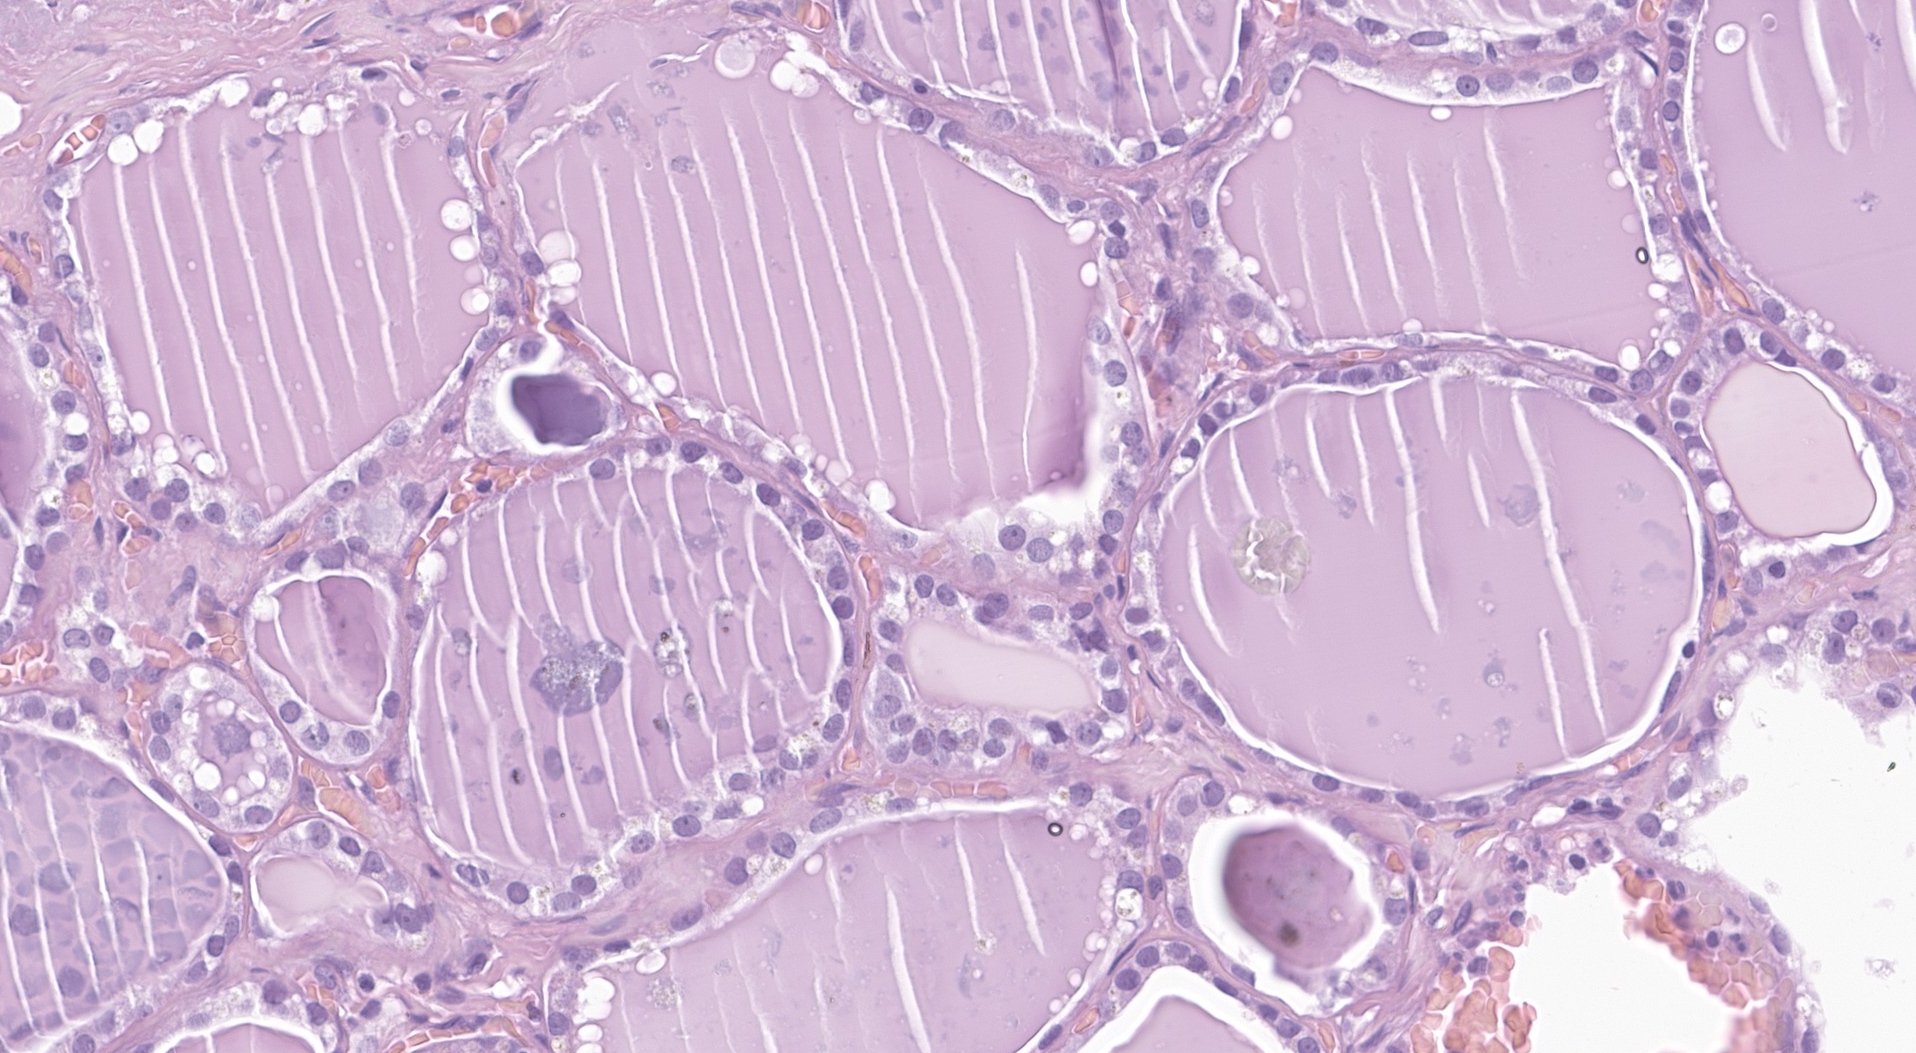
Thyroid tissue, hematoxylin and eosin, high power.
Features of papillary thyroid carcinoma are not seen.